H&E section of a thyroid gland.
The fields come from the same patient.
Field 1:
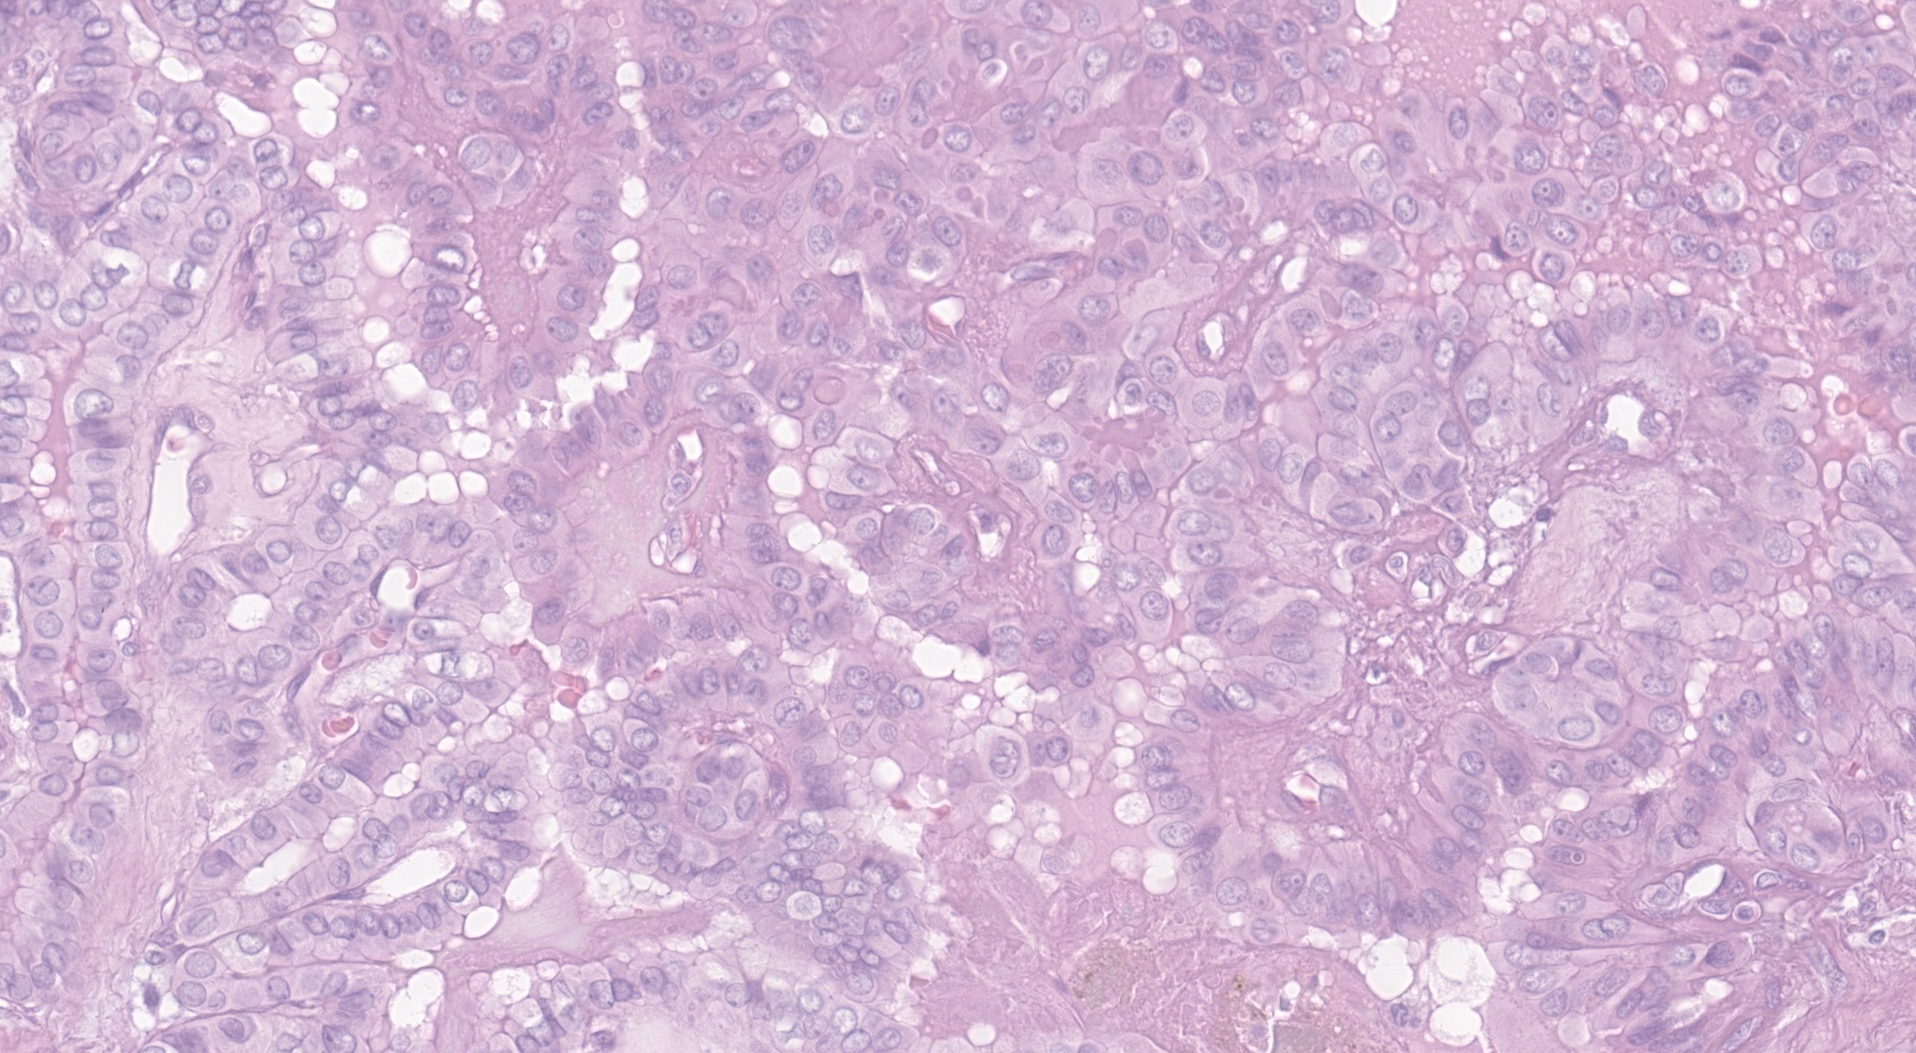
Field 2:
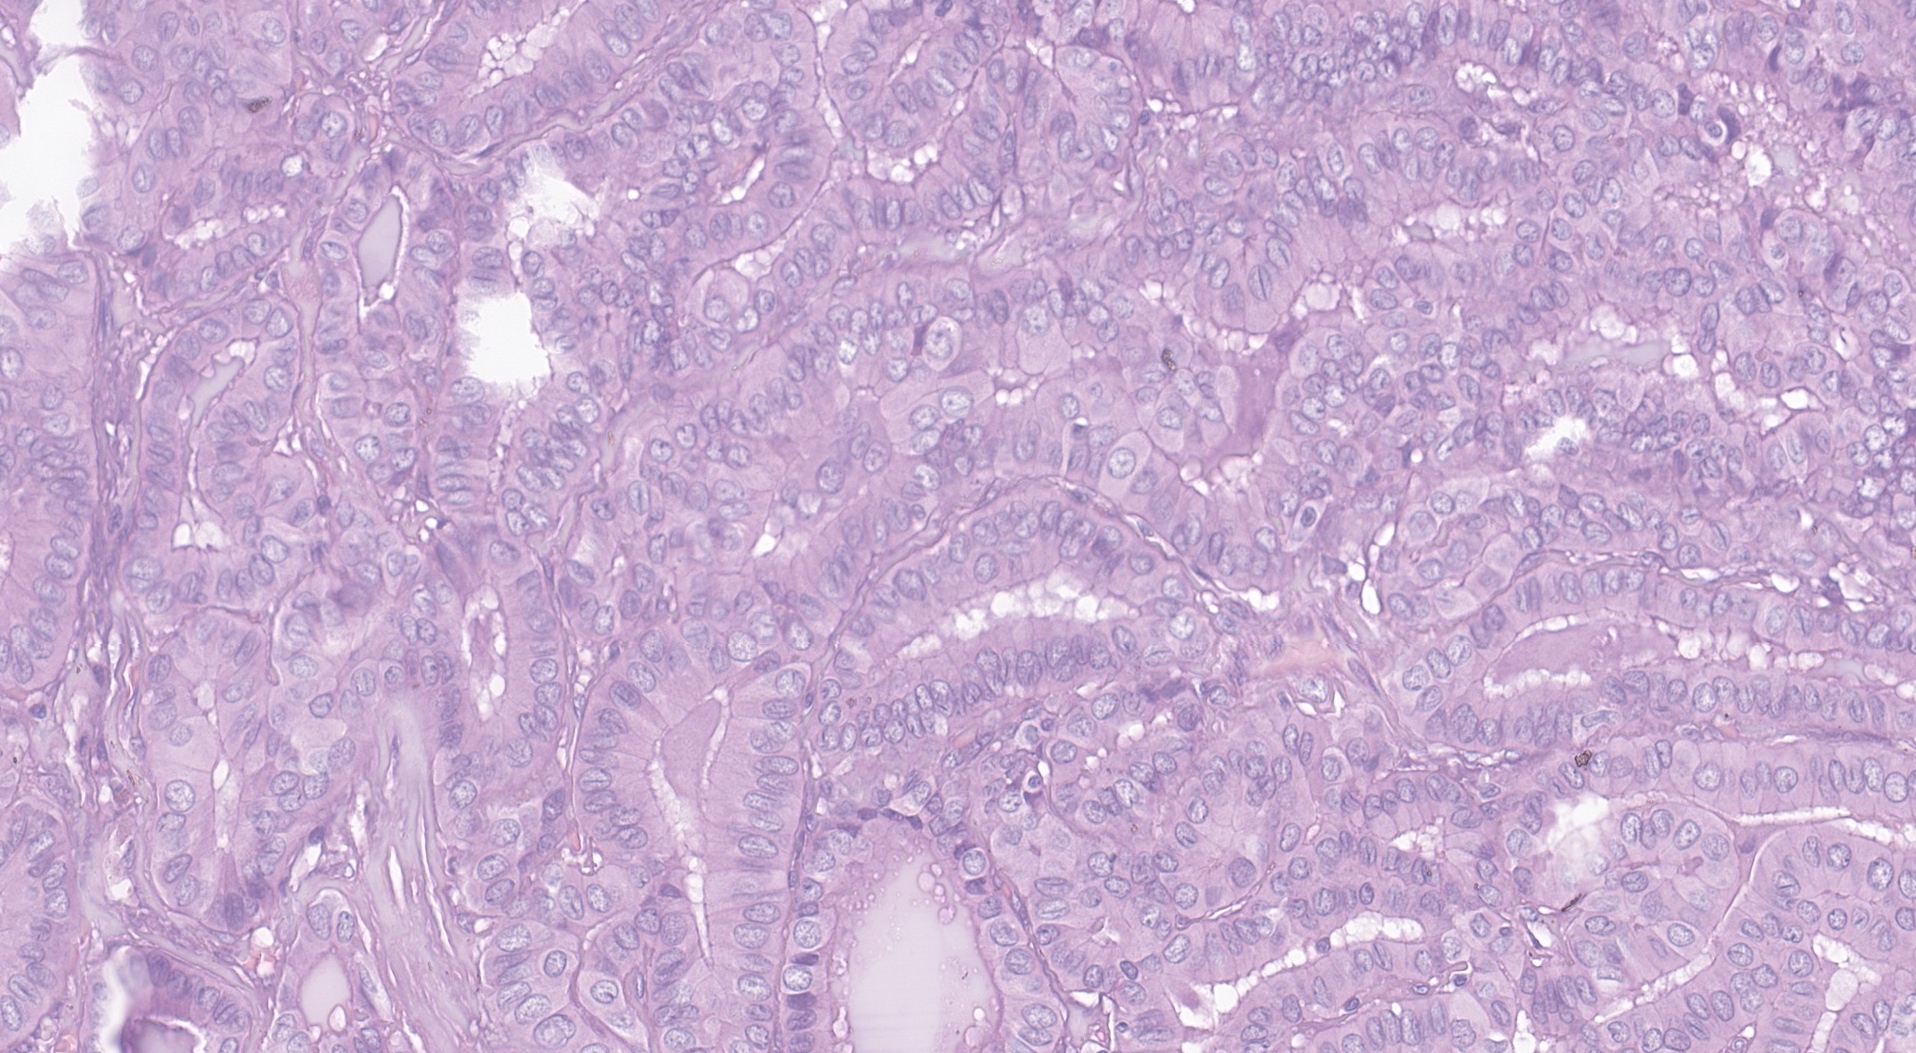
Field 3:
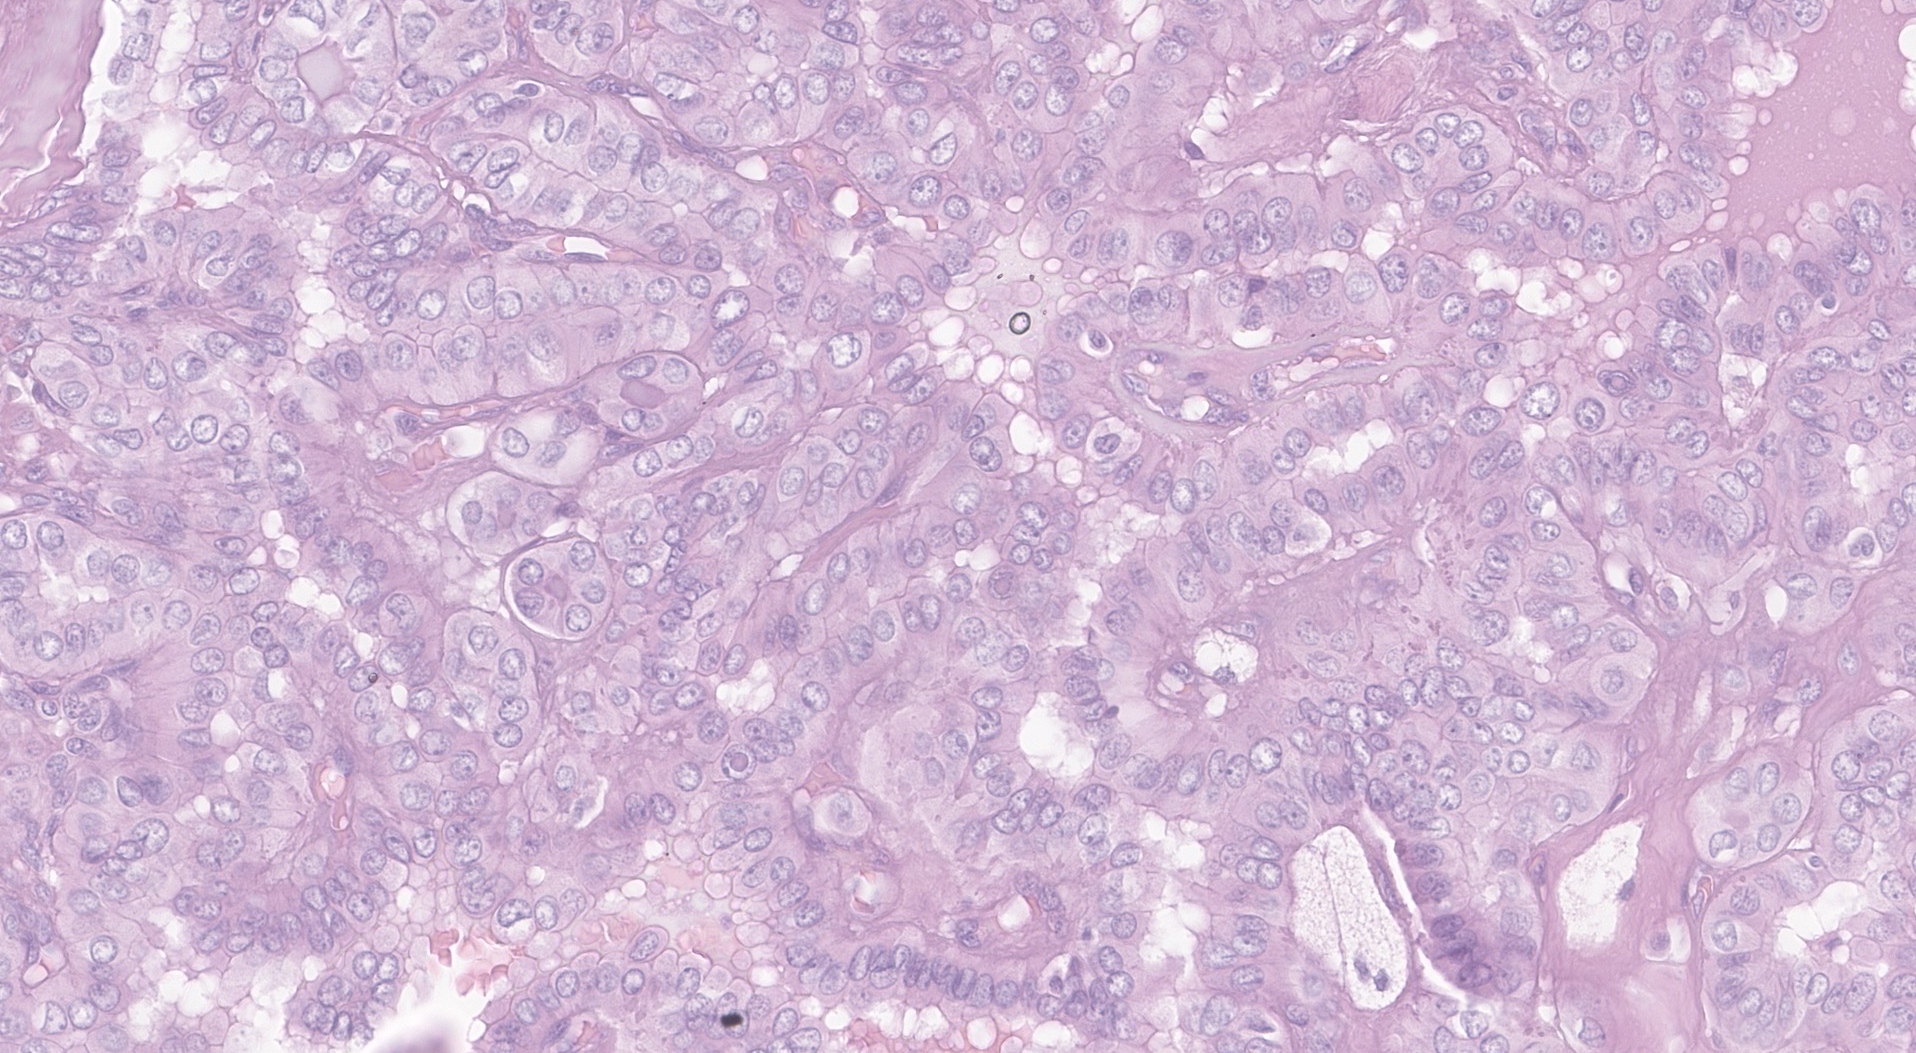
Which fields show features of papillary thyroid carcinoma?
Fields 1, 2 and 3.